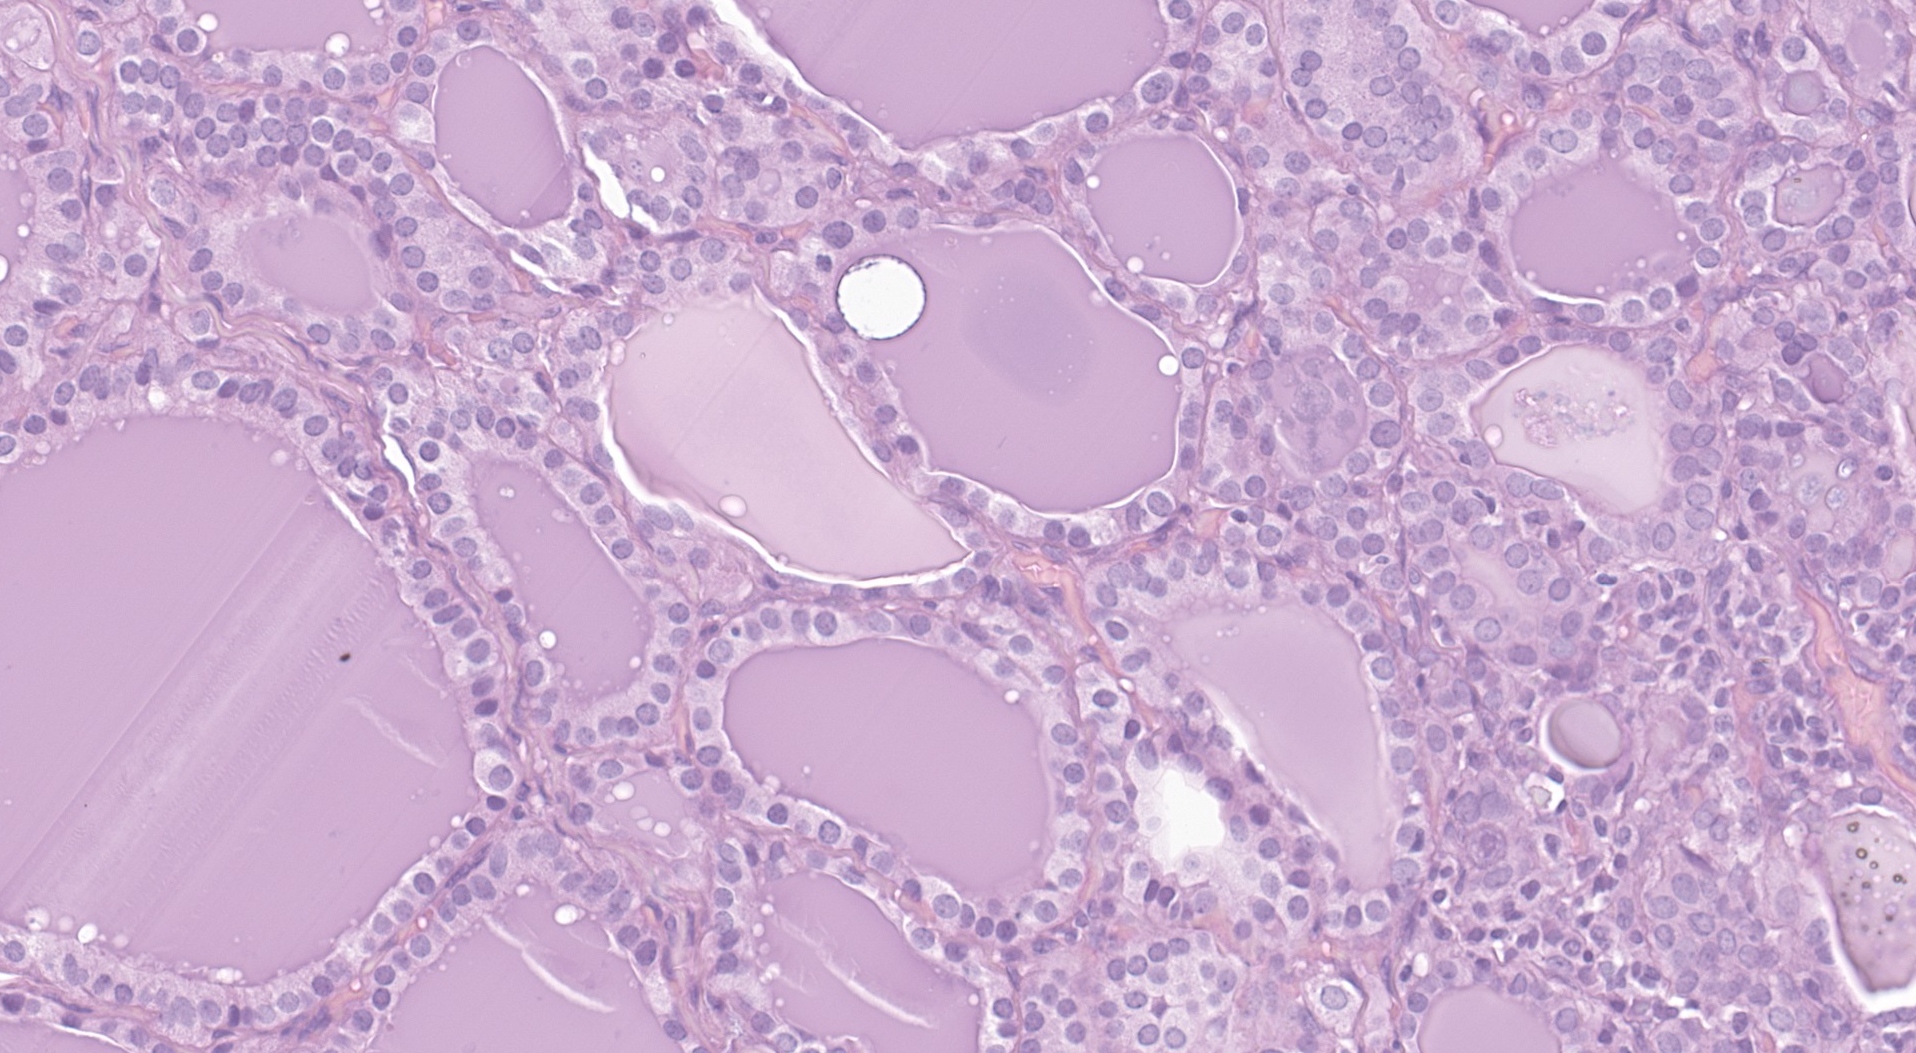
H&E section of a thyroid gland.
There are no features of papillary thyroid carcinoma.